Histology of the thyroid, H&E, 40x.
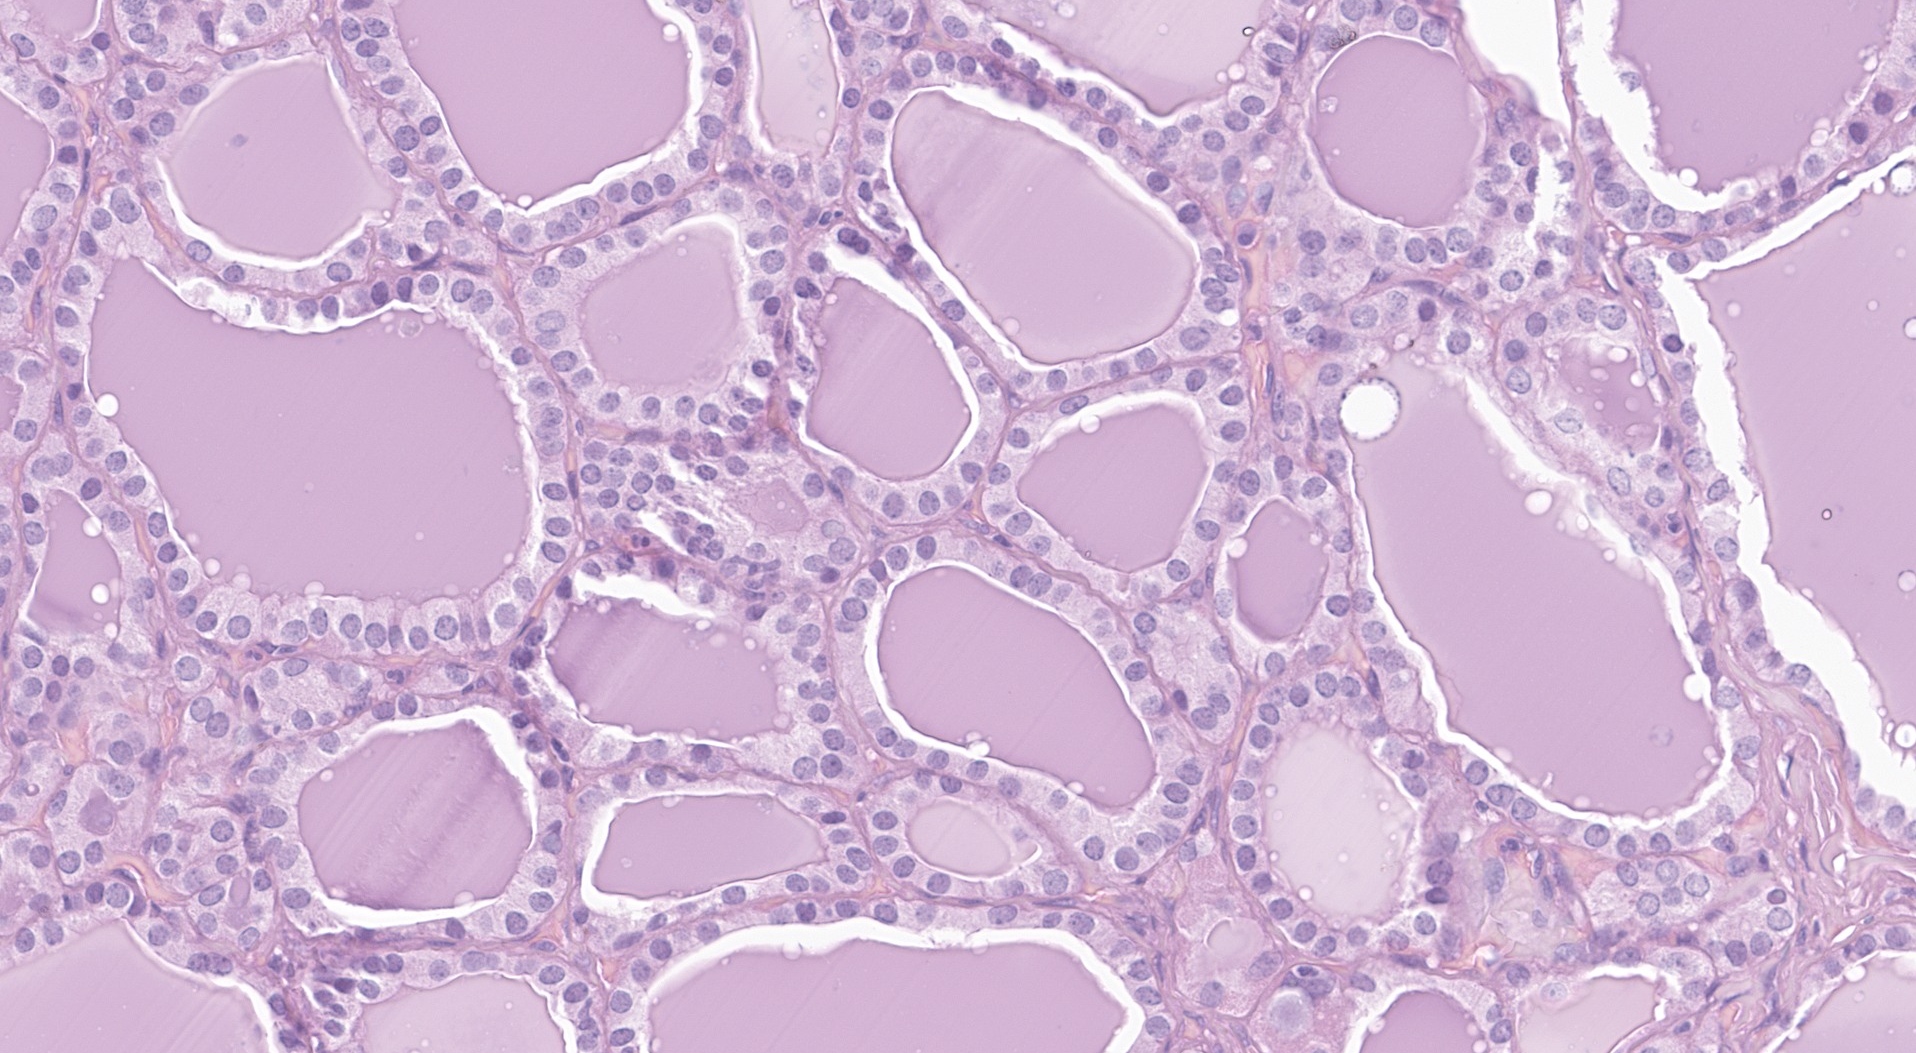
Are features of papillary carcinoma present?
No. There are no features of papillary thyroid carcinoma.